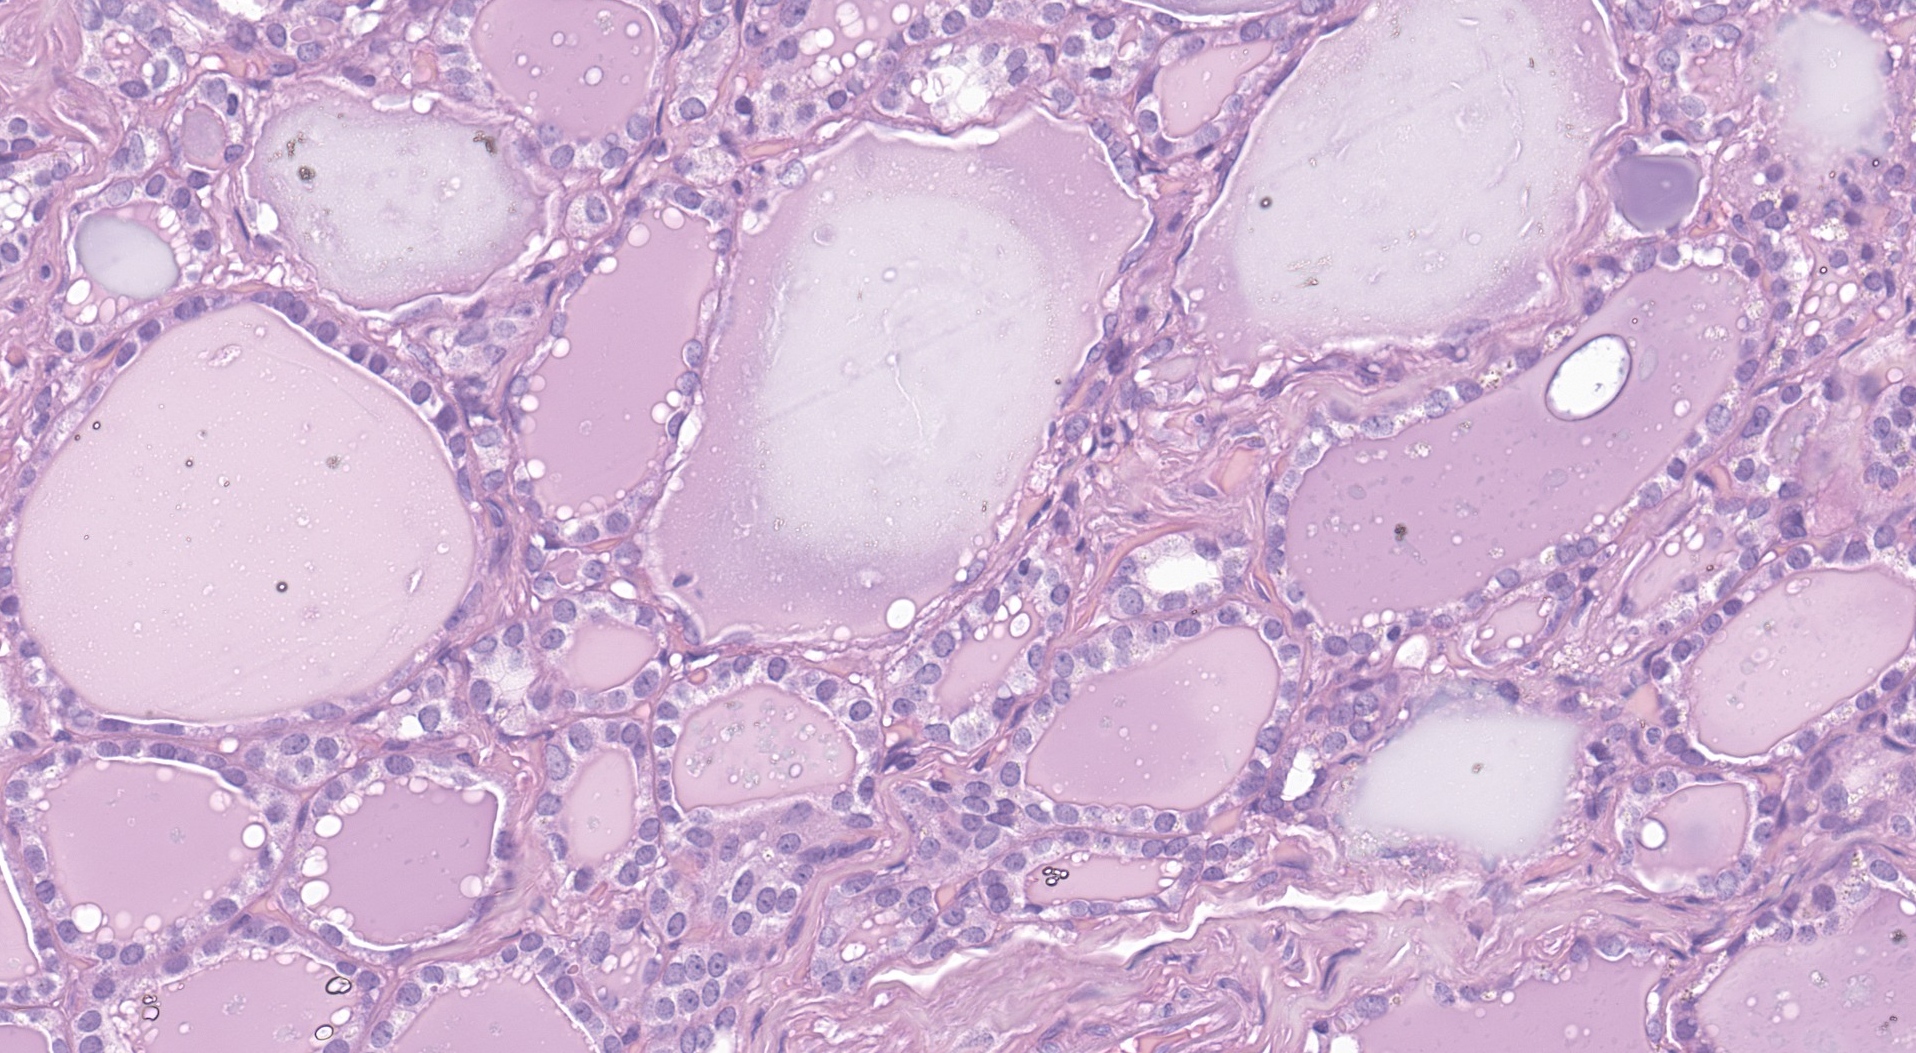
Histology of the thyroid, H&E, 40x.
This thyroid tissue does not look like papillary carcinoma.